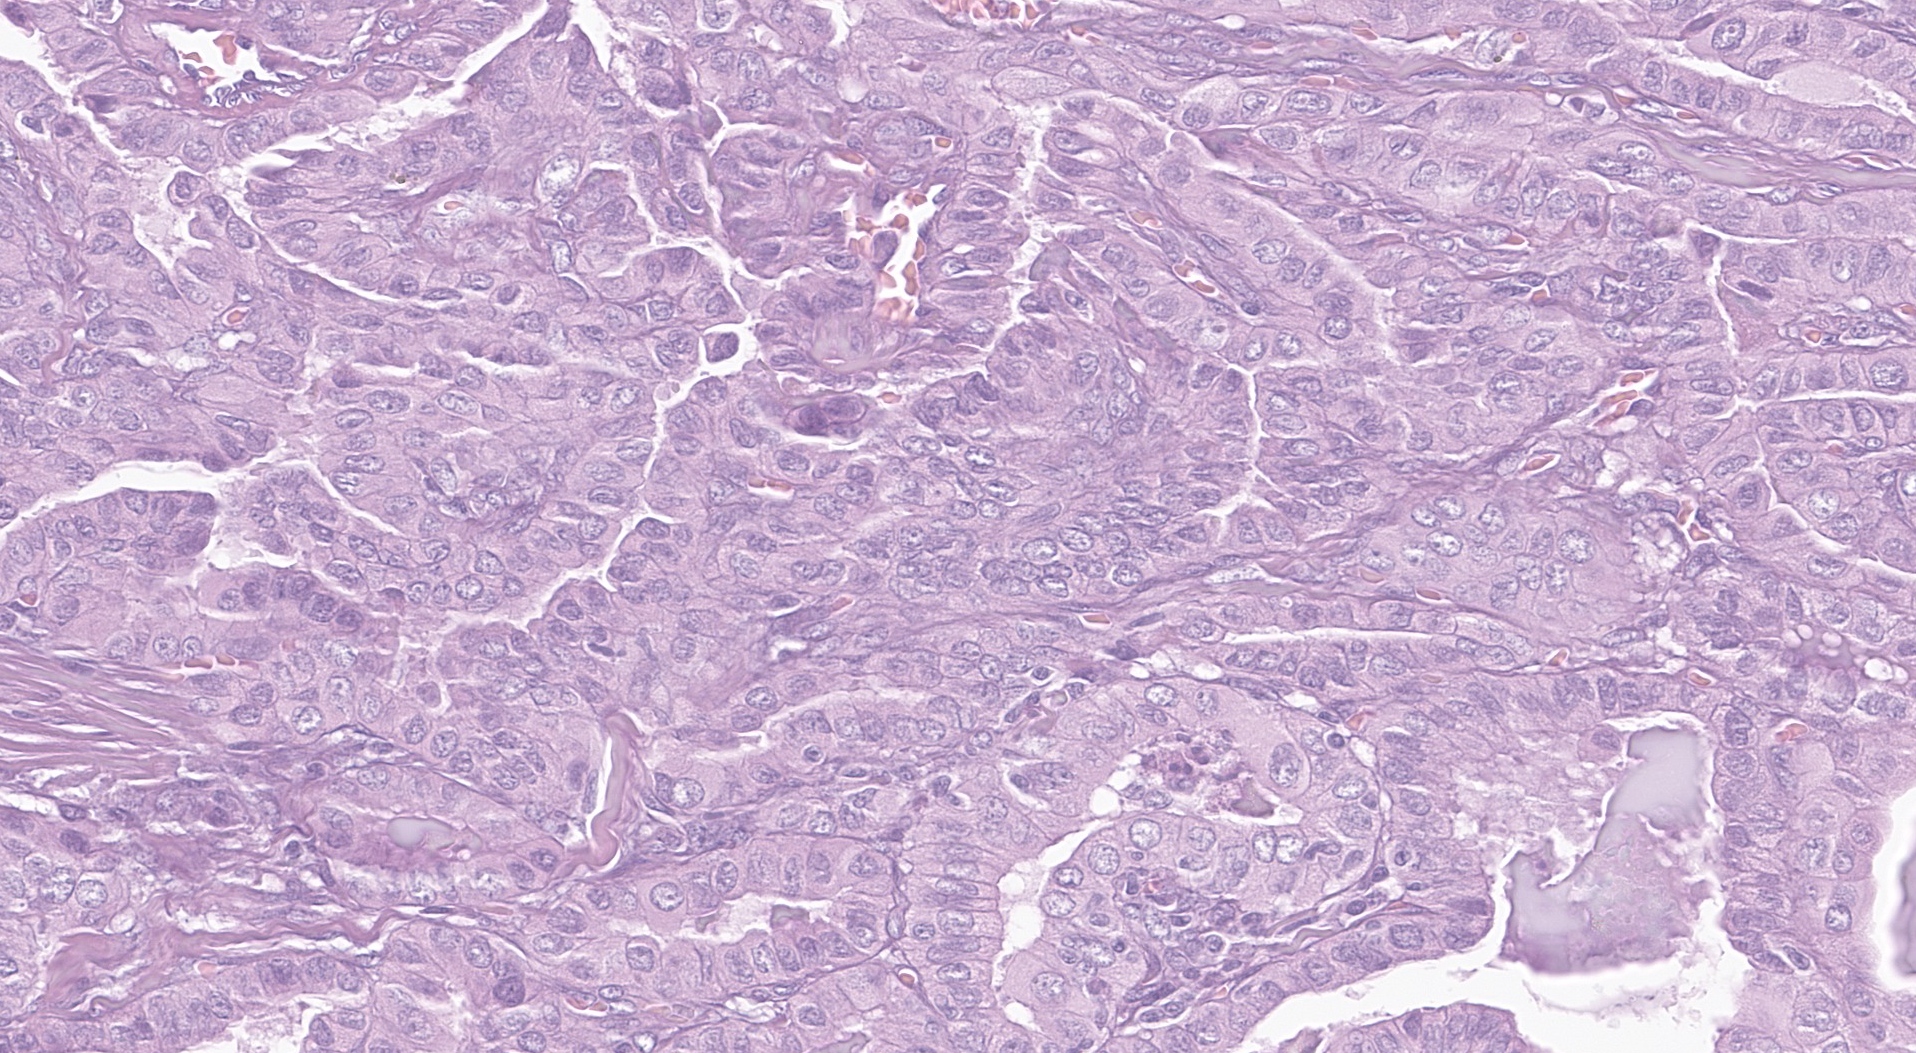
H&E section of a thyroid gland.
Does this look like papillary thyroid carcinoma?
Yes. The findings are consistent with papillary carcinoma of the thyroid.